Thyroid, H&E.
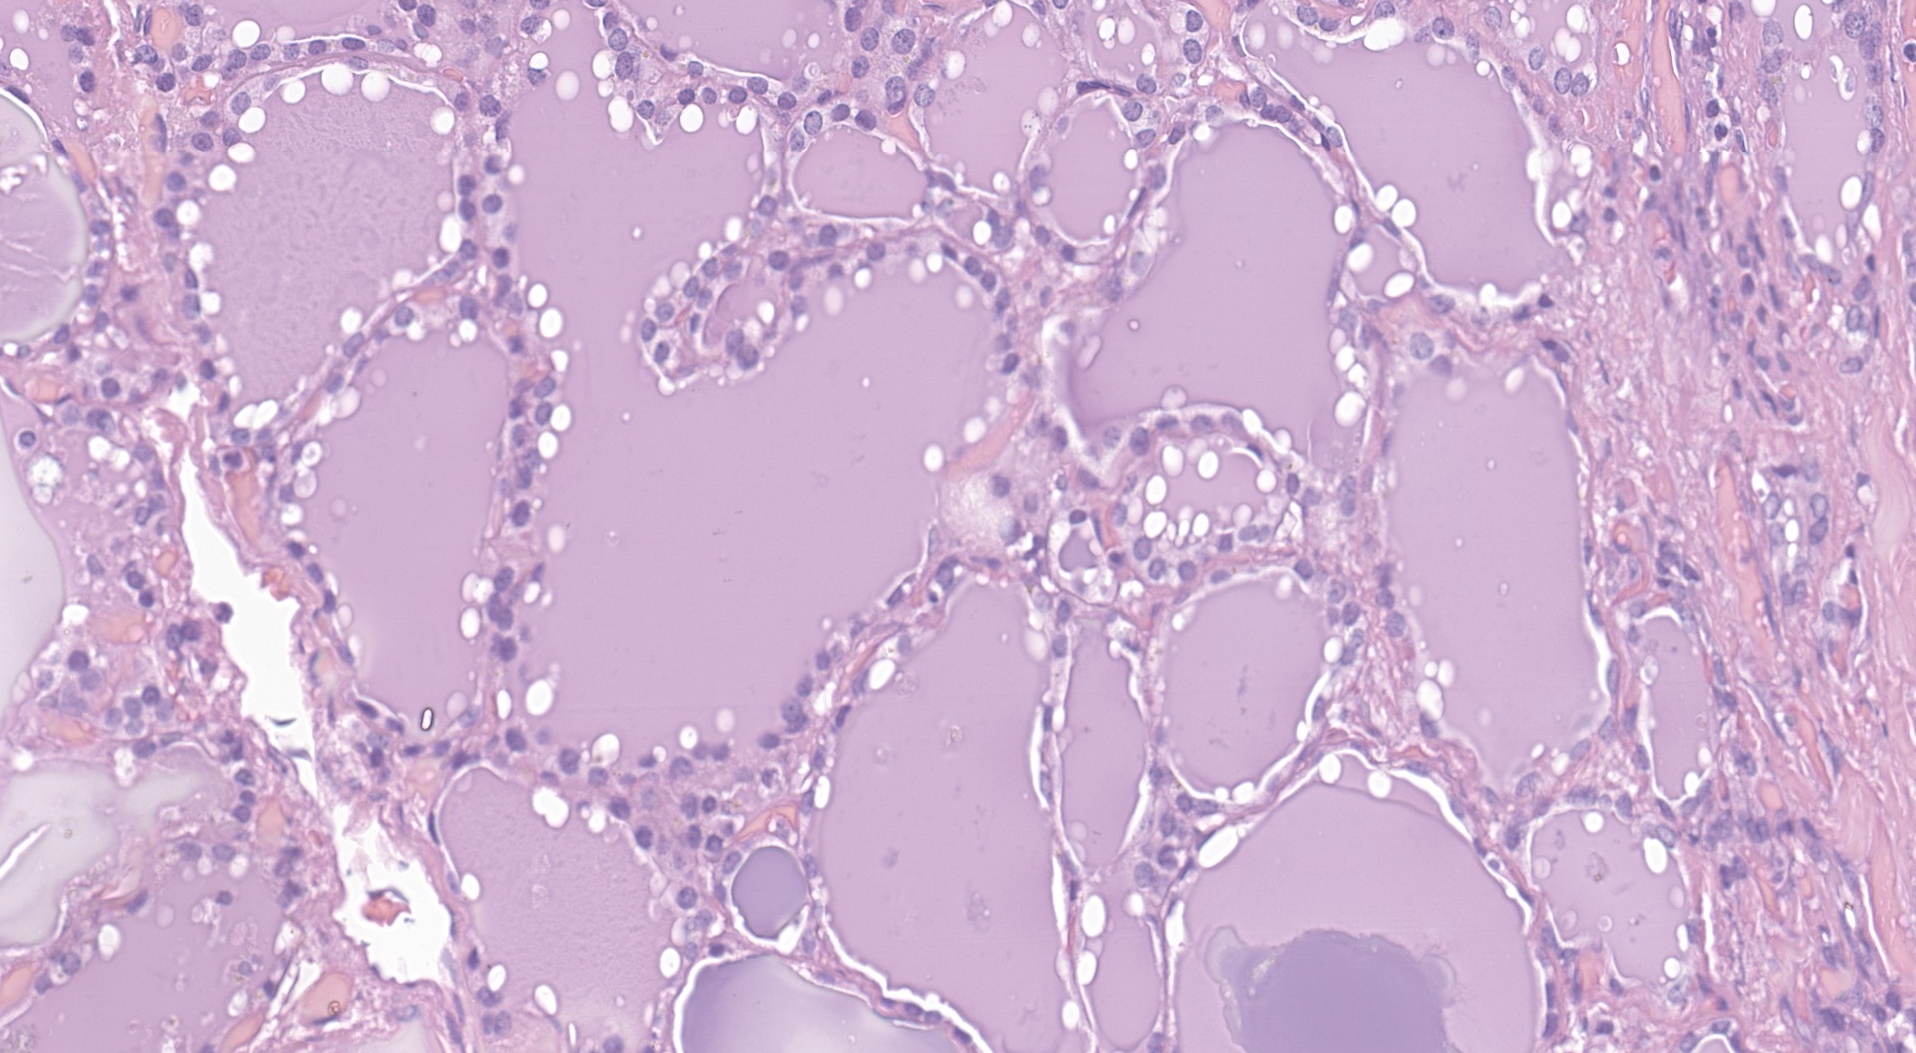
Impression: thyroid tissue without features of papillary carcinoma.